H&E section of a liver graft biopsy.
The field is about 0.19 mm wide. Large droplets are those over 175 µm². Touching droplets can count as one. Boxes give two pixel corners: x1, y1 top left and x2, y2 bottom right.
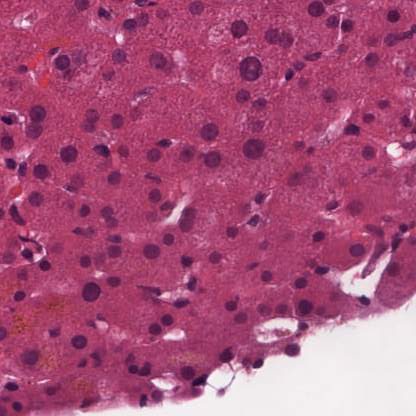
Fat droplets take up under 0.5% of the tissue in this field, only small droplets, 7 in all.